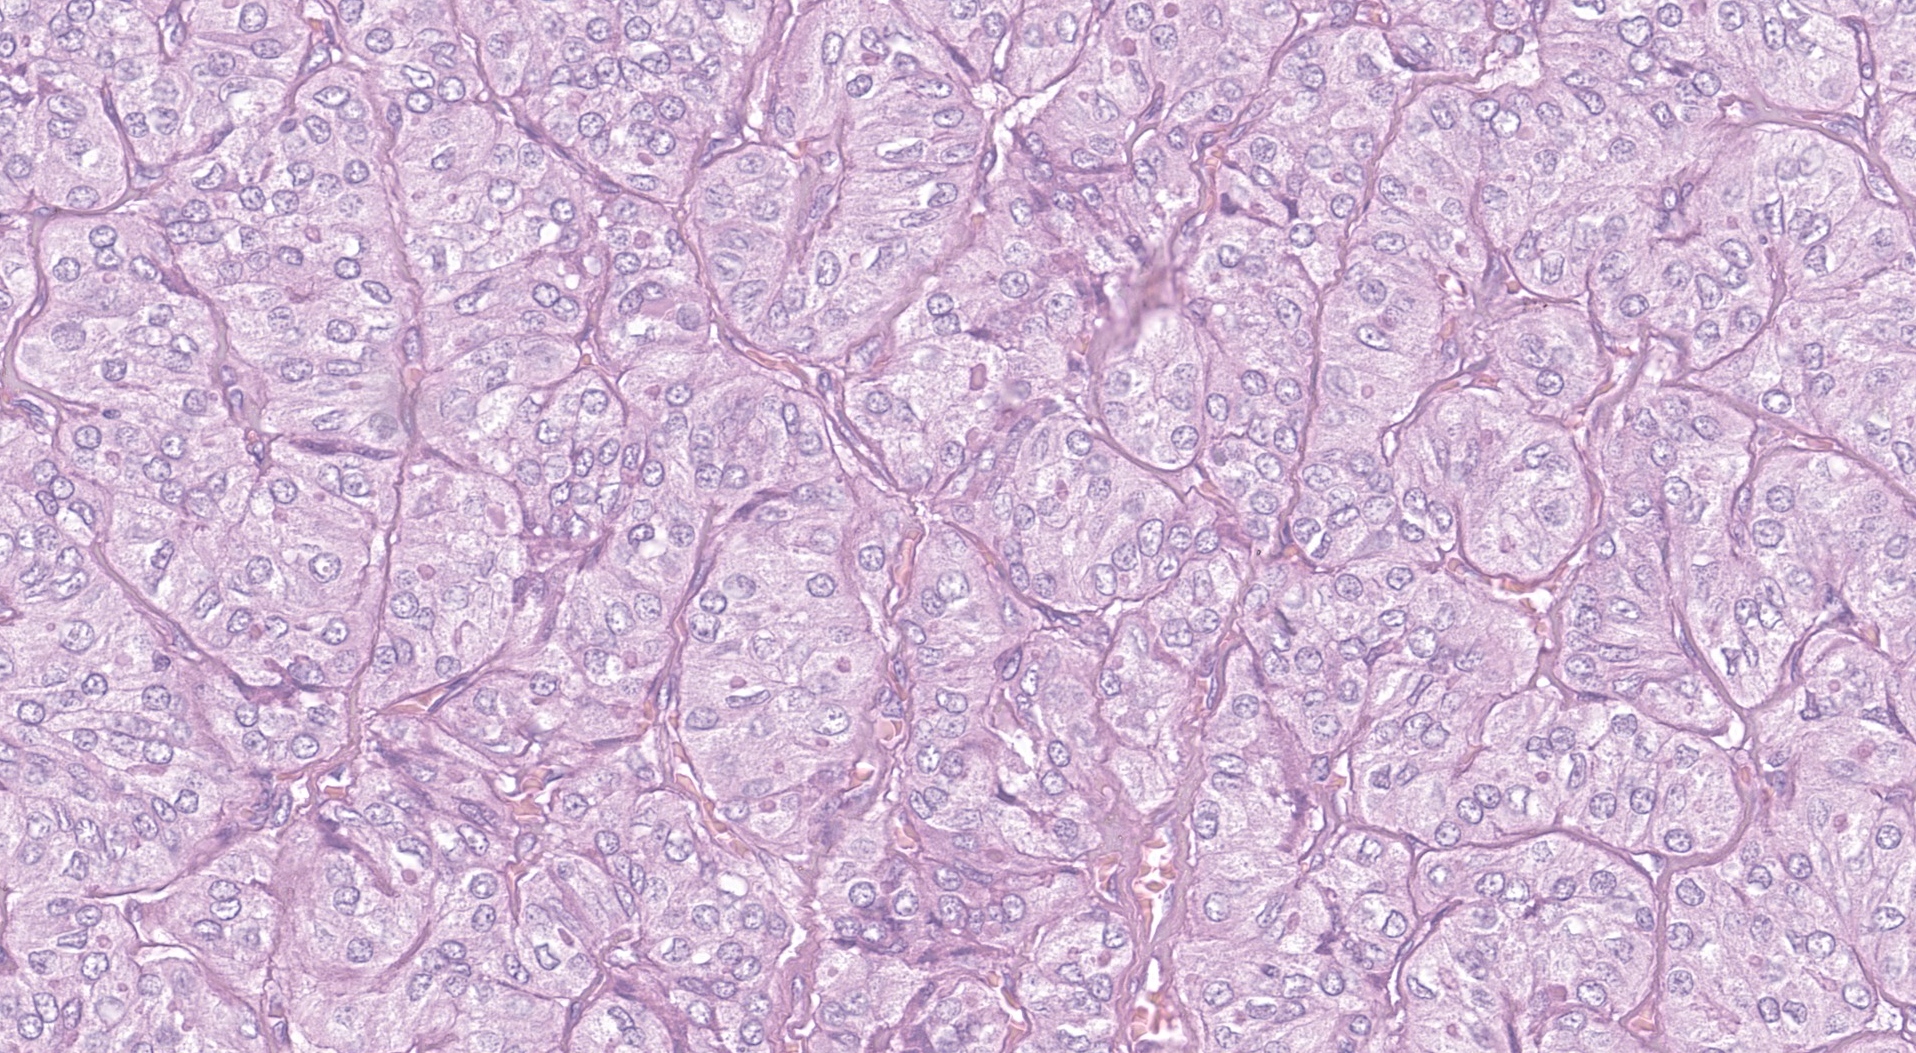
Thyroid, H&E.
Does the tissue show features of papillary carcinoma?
Yes. The tissue shows features of papillary thyroid carcinoma.